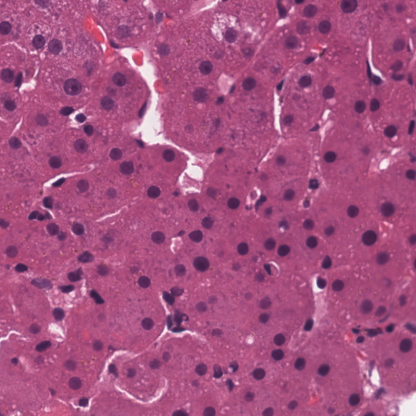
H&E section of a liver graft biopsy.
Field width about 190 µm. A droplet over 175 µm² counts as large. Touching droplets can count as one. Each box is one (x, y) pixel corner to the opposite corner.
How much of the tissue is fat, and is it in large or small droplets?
Under 0.5%.
Only small droplets, 5 in all.